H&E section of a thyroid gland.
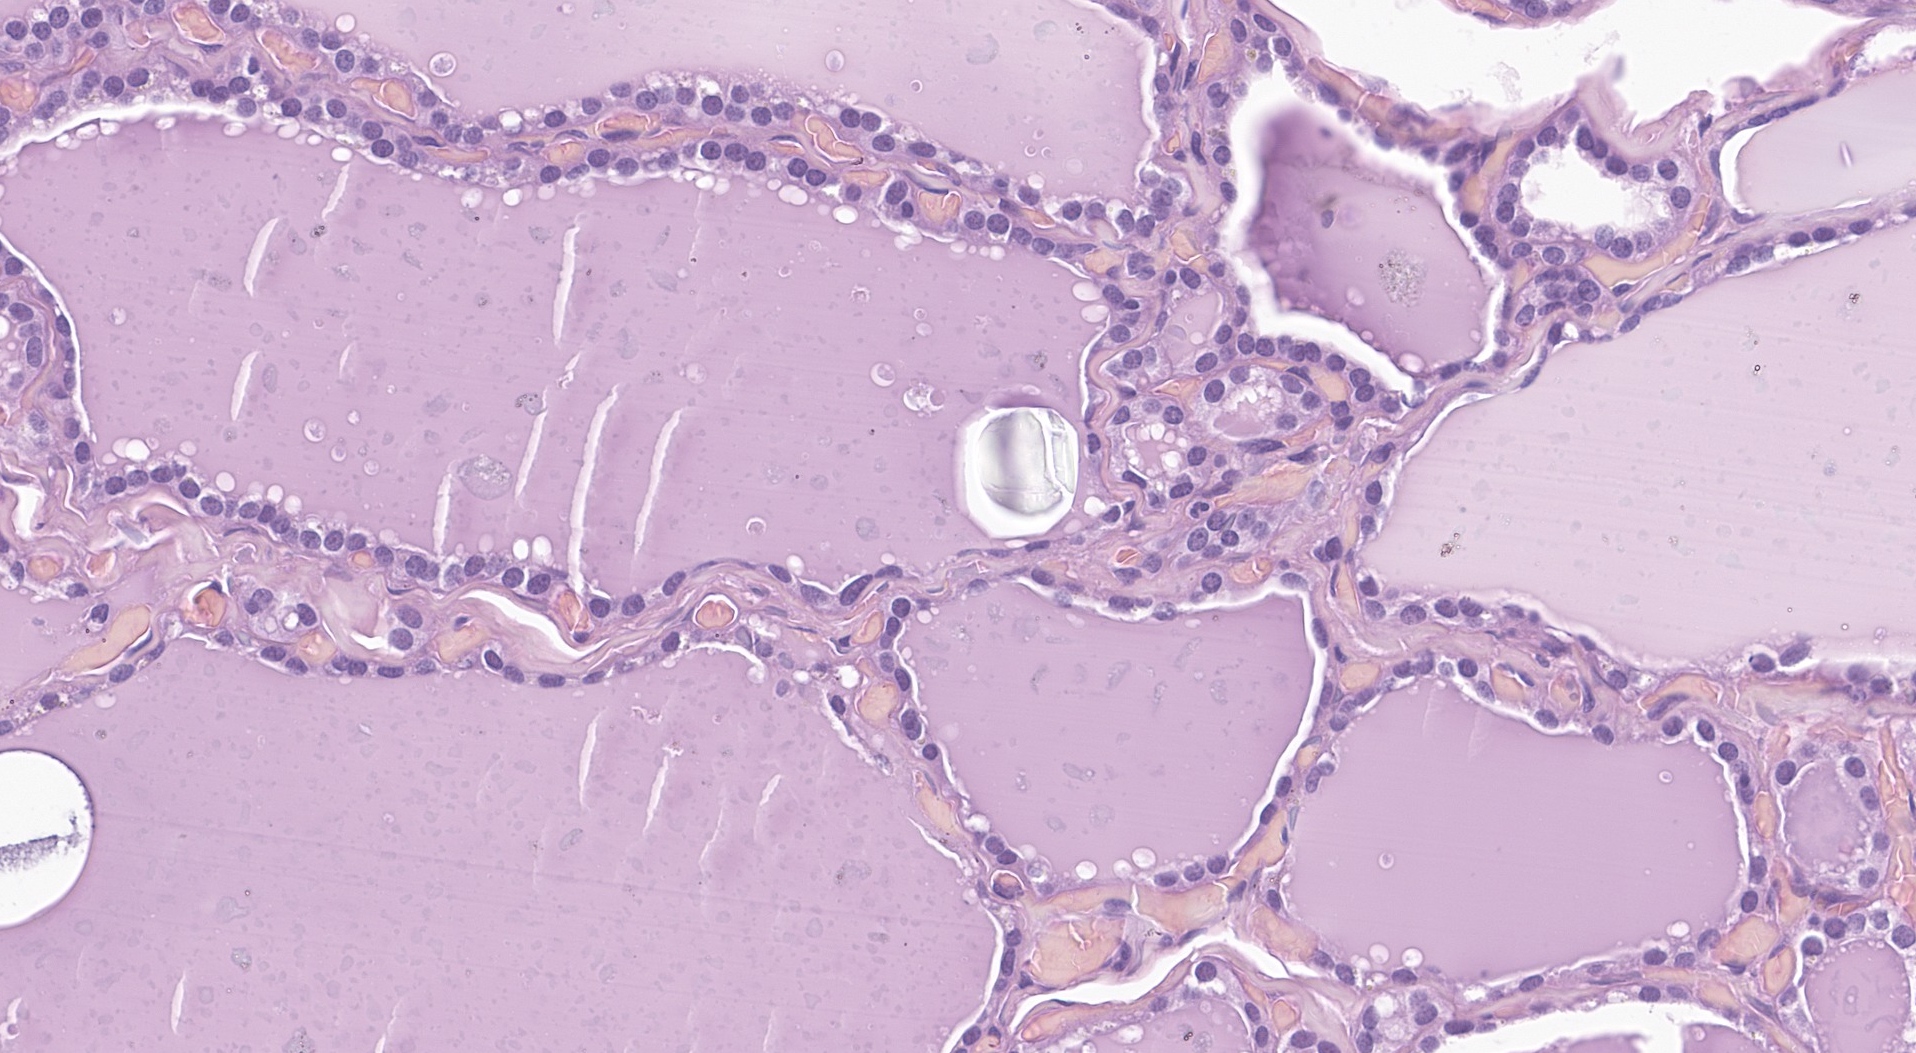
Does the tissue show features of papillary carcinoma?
No. This thyroid tissue does not look like papillary carcinoma.